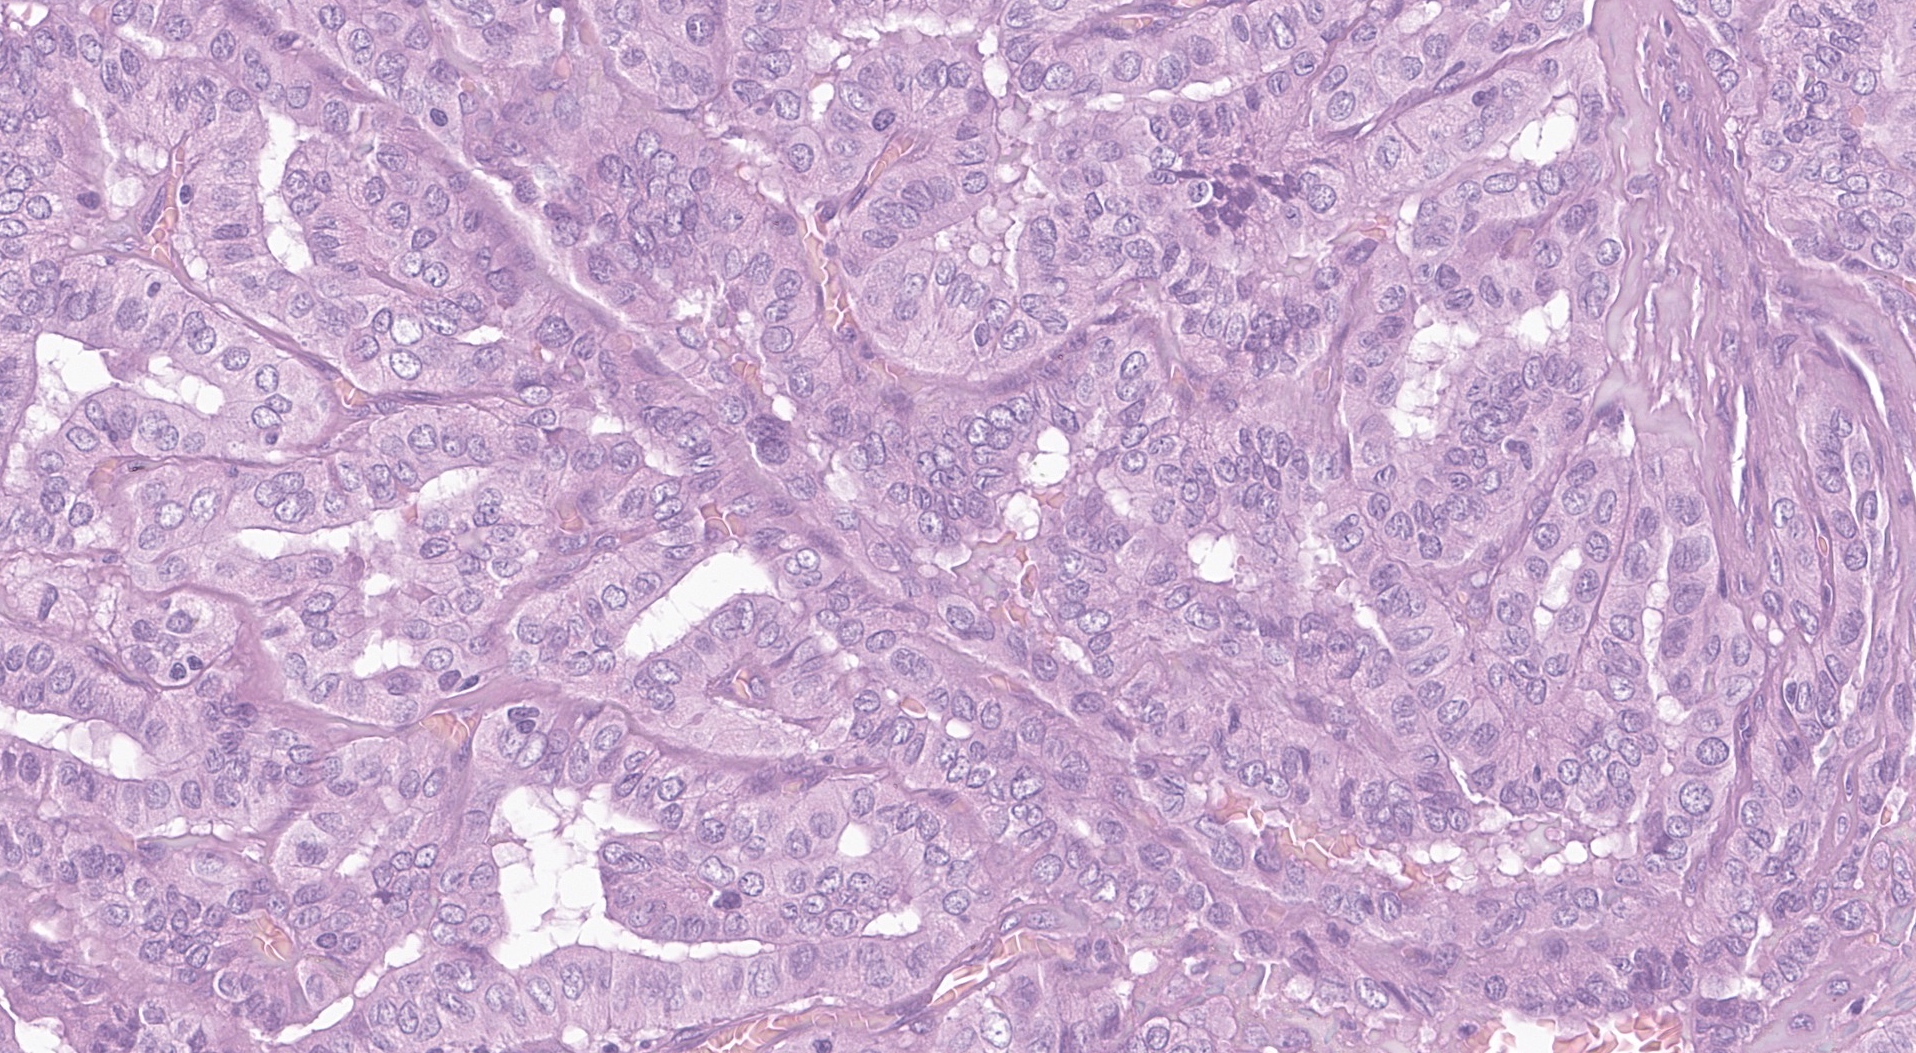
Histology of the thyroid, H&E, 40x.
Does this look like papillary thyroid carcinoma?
Yes. The findings are consistent with papillary carcinoma of the thyroid.